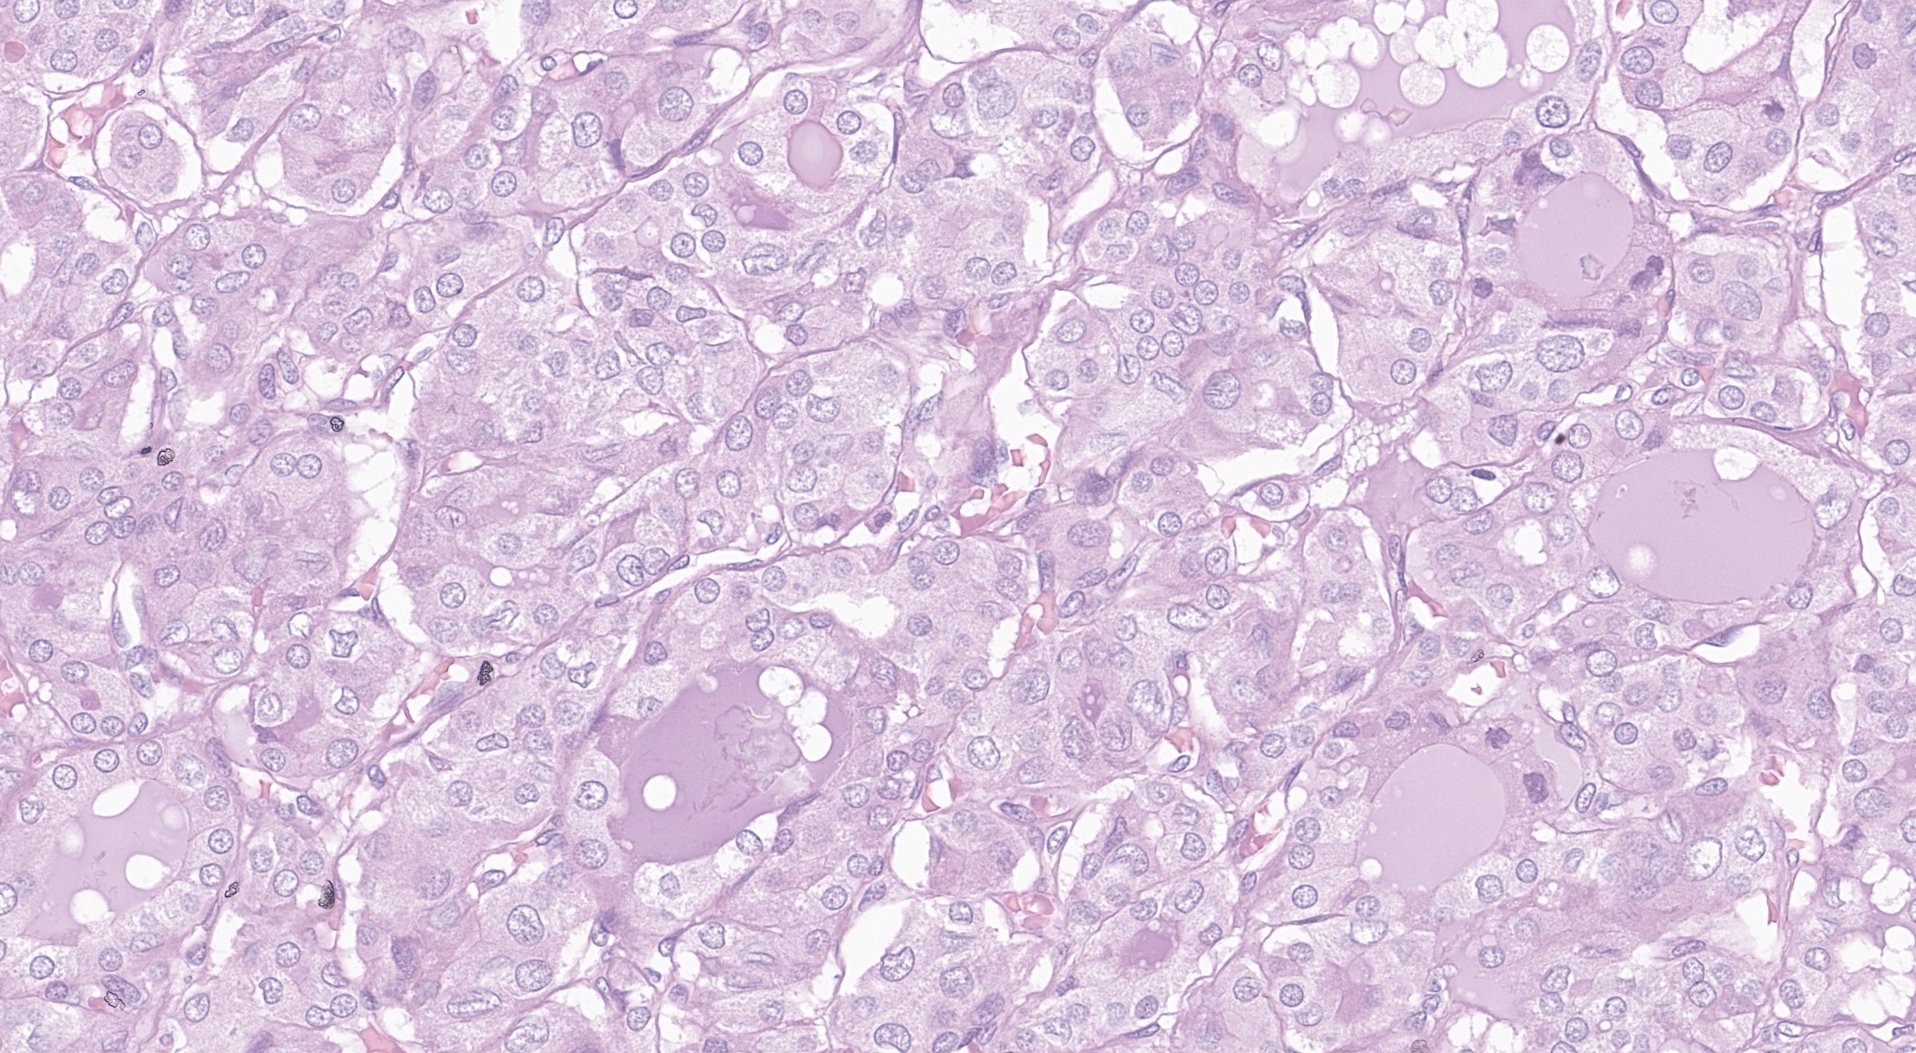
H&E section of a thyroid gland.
Findings: consistent with papillary carcinoma.